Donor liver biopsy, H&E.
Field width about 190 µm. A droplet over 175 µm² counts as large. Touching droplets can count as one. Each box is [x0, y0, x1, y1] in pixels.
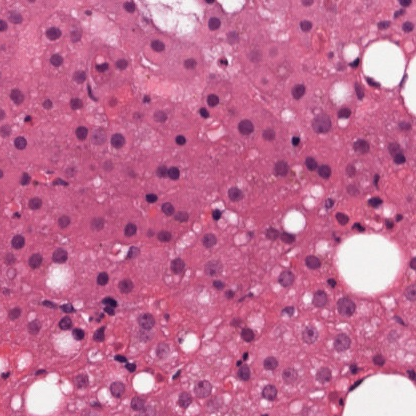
Steatosis: about 7% of the tissue area
Pattern: mostly large droplets by area
Droplets: 4 large droplets (about 5% of the tissue) and about 35 small droplets
Large droplets:
[30, 380, 58, 415]
[337, 235, 401, 295]
[339, 379, 415, 415]
[362, 40, 415, 112]